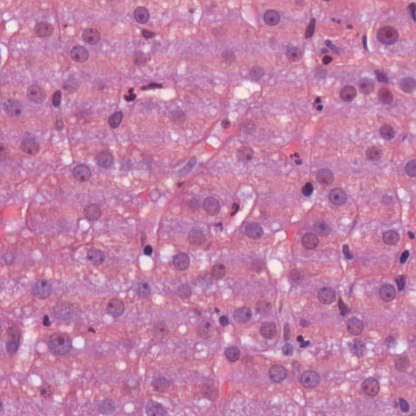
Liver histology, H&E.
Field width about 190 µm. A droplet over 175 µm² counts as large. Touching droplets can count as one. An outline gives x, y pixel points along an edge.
Steatosis: about 0.9% of the tissue area
Pattern: only small droplets
Droplets: about 20 small droplets